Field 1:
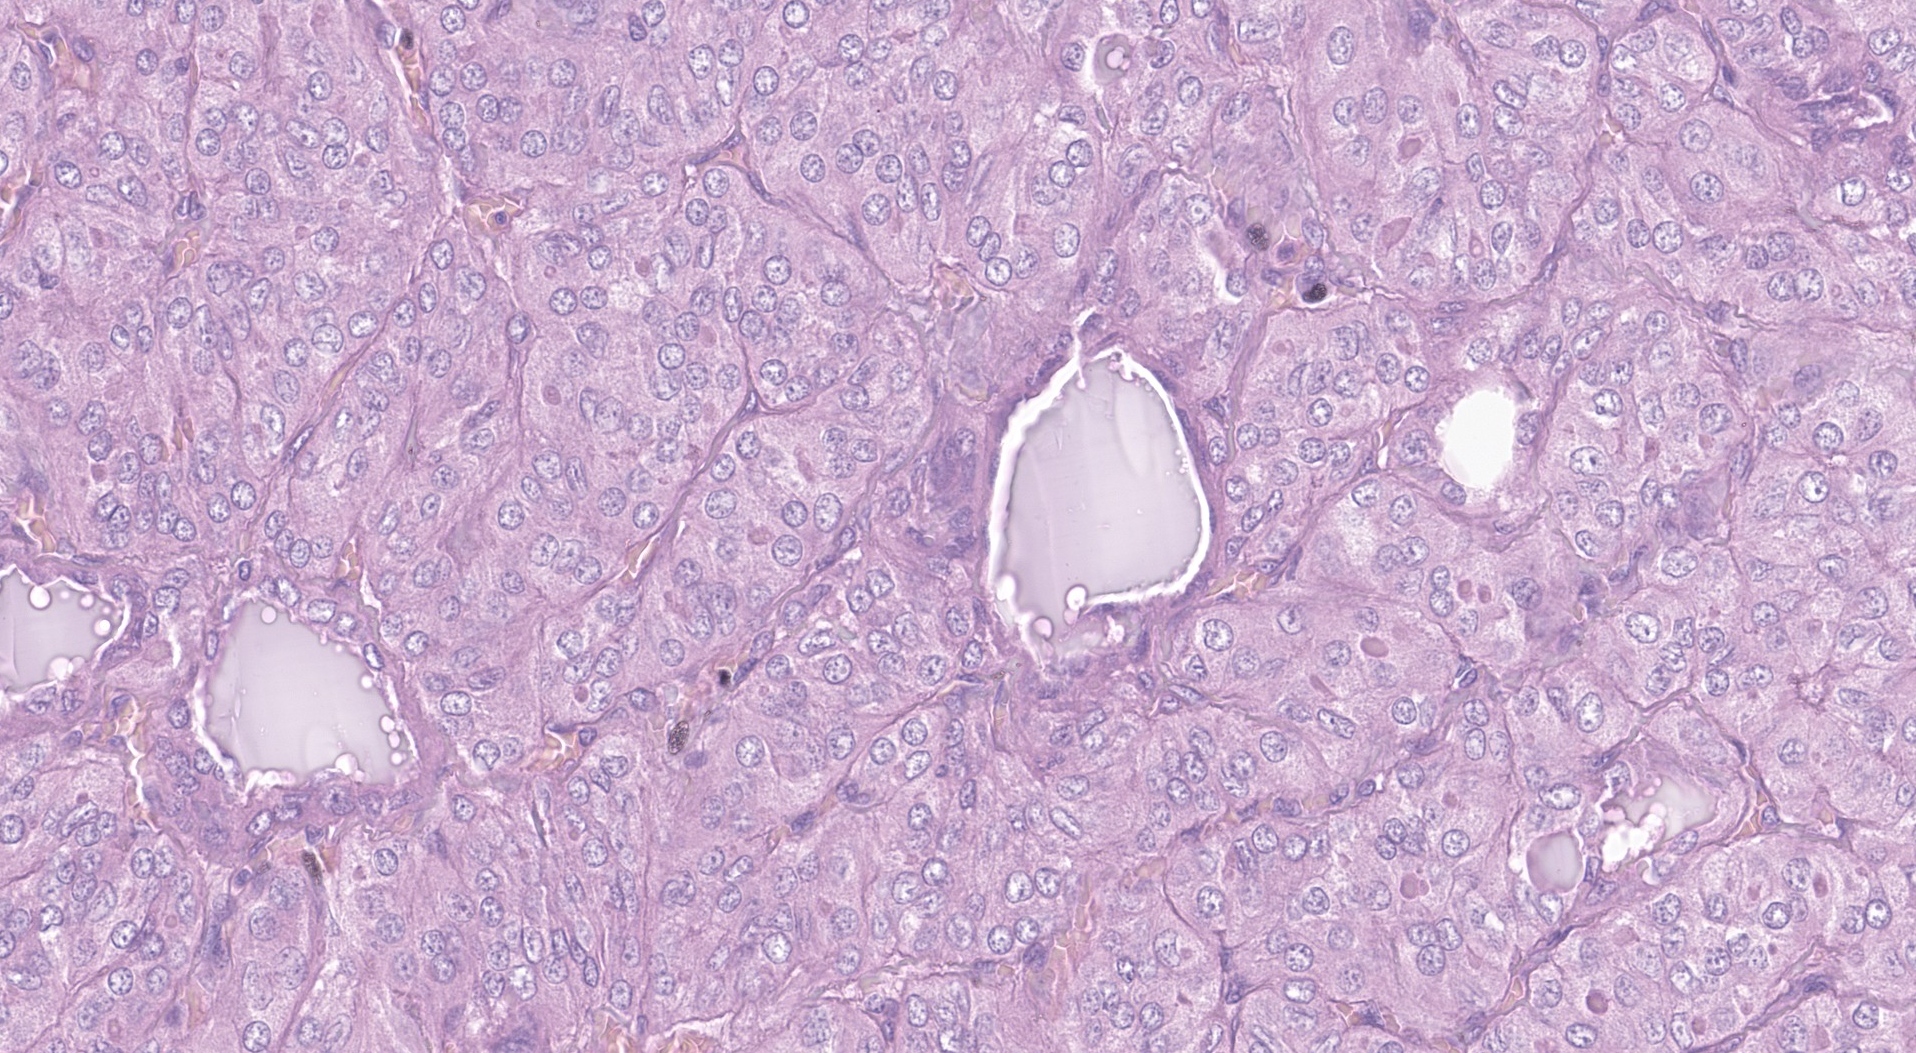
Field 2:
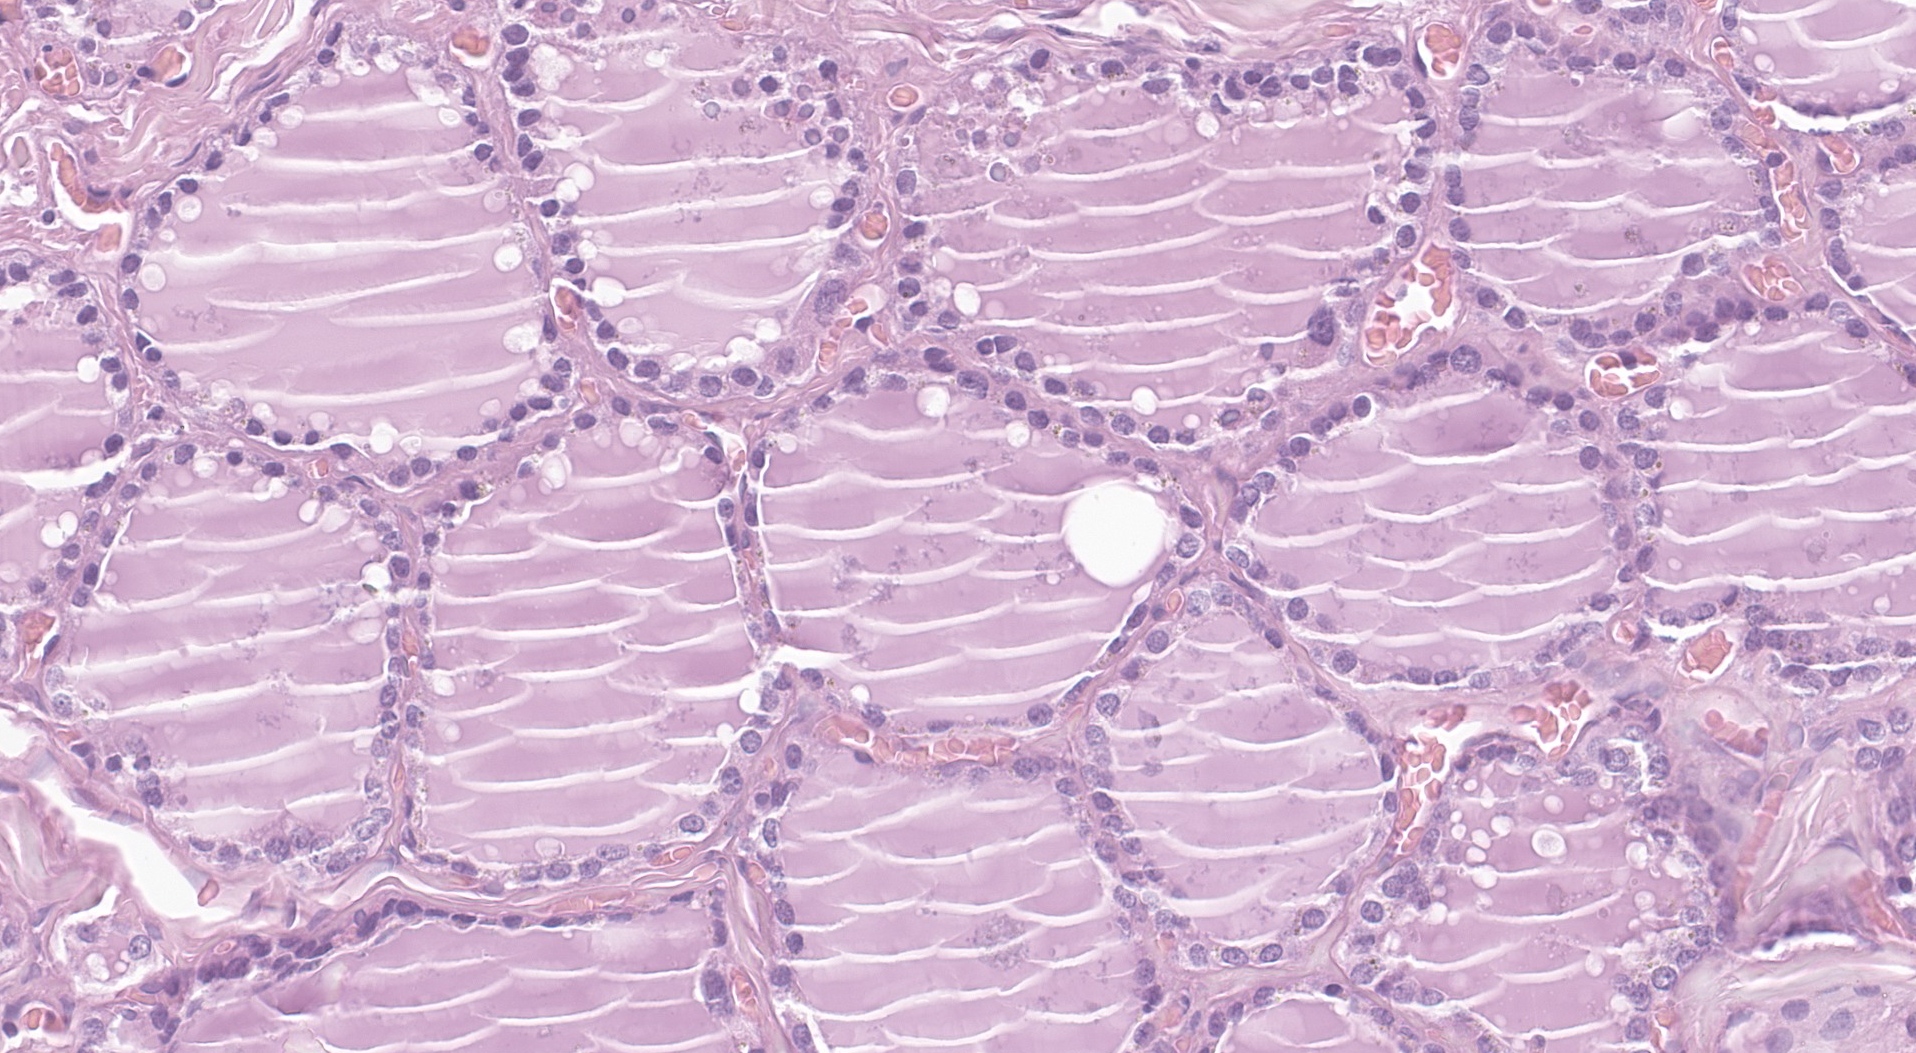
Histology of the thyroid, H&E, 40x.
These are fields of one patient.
Field 1: features of papillary thyroid carcinoma.
Field 2: no features of papillary thyroid carcinoma.